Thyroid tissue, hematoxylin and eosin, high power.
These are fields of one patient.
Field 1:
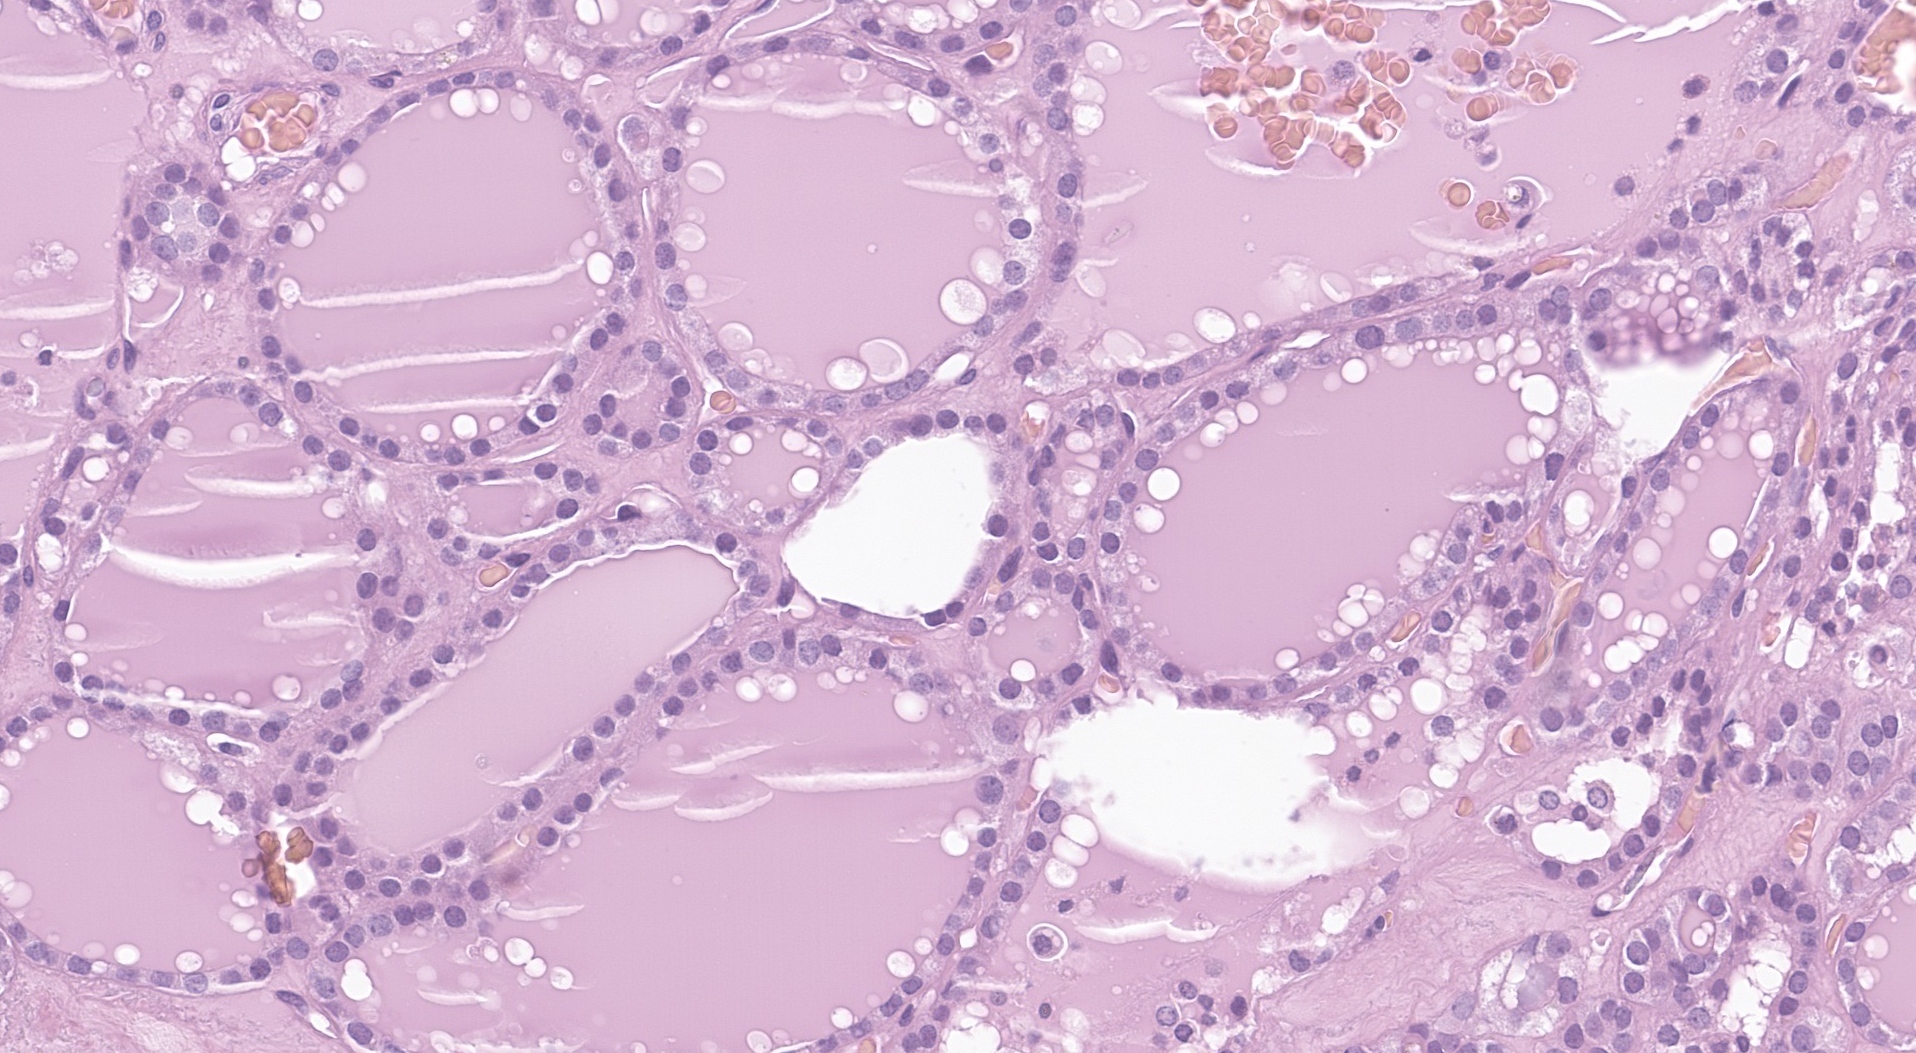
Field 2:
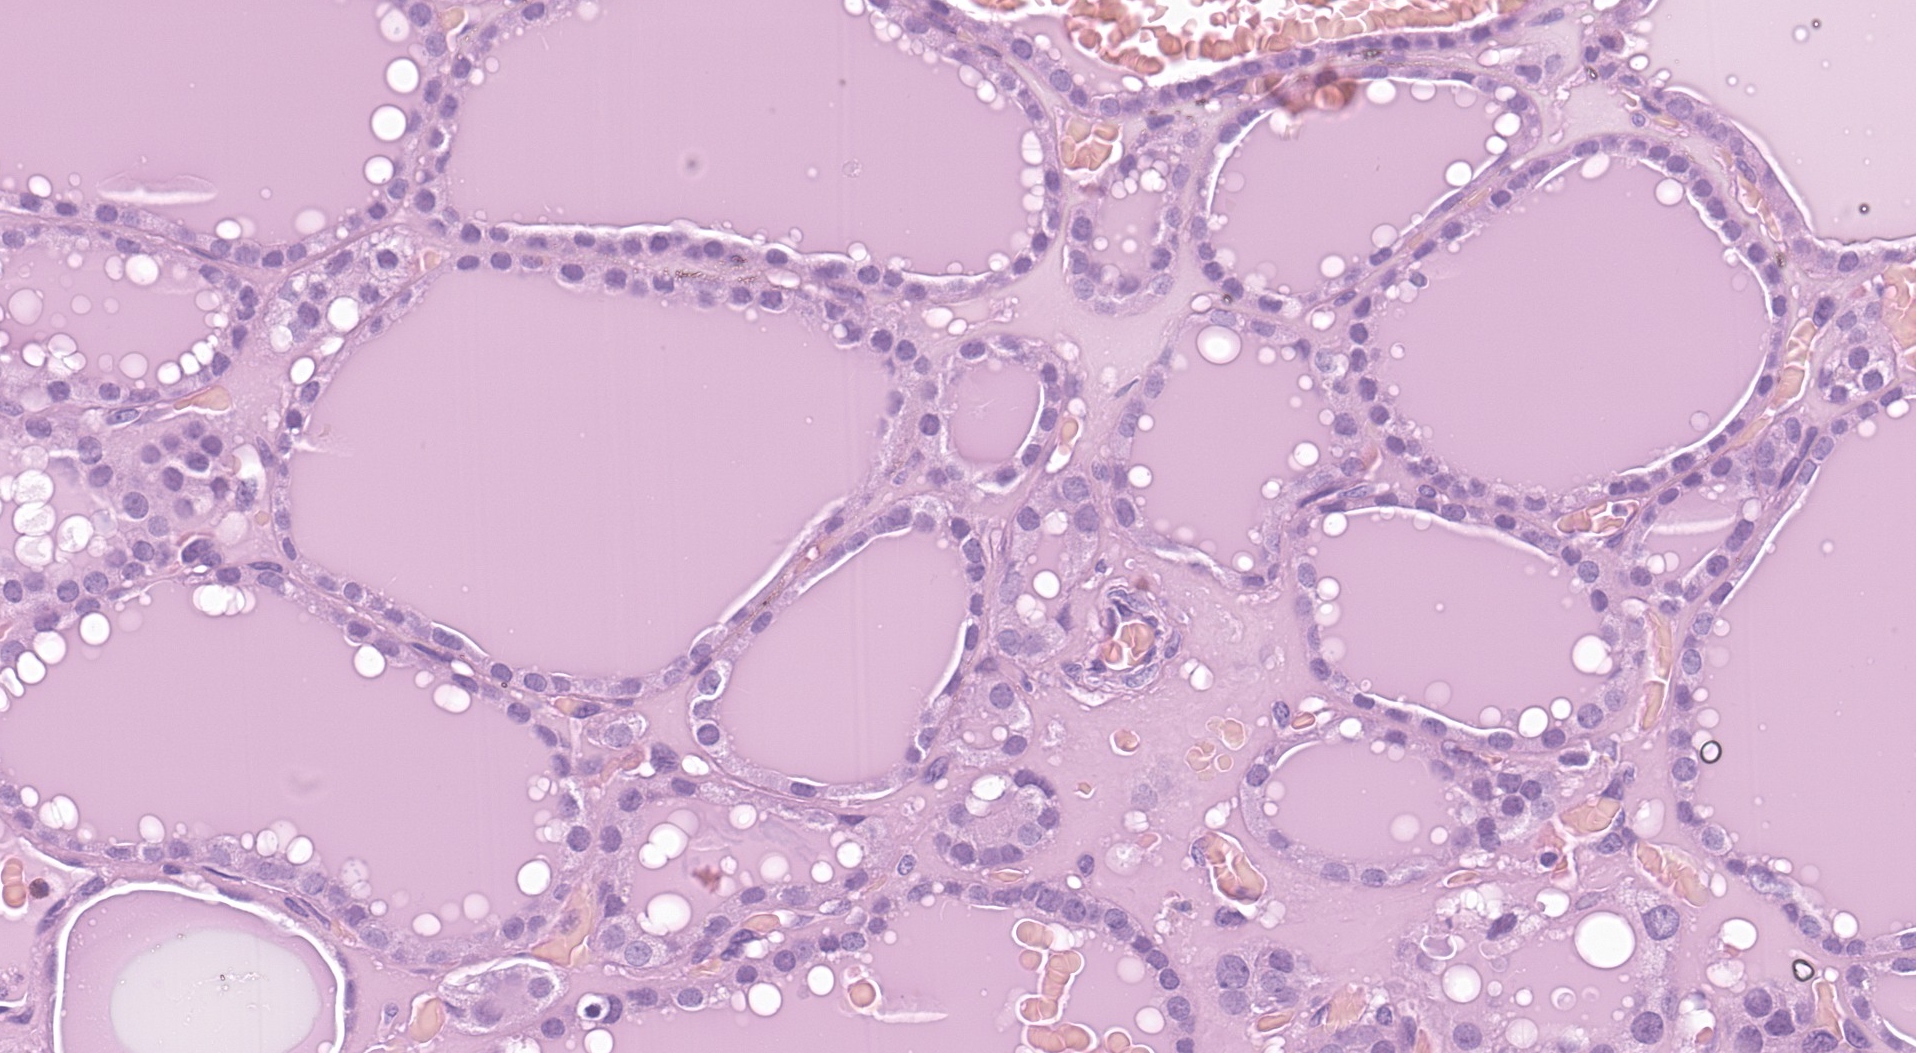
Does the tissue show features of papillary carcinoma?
No. There are no features of papillary thyroid carcinoma.